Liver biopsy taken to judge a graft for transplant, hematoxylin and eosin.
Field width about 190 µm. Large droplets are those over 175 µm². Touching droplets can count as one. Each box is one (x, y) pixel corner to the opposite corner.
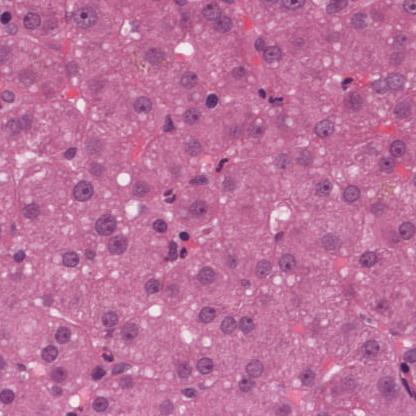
Fat droplets take up about 0.9% of the tissue in this field, only small droplets, about 20 in all.